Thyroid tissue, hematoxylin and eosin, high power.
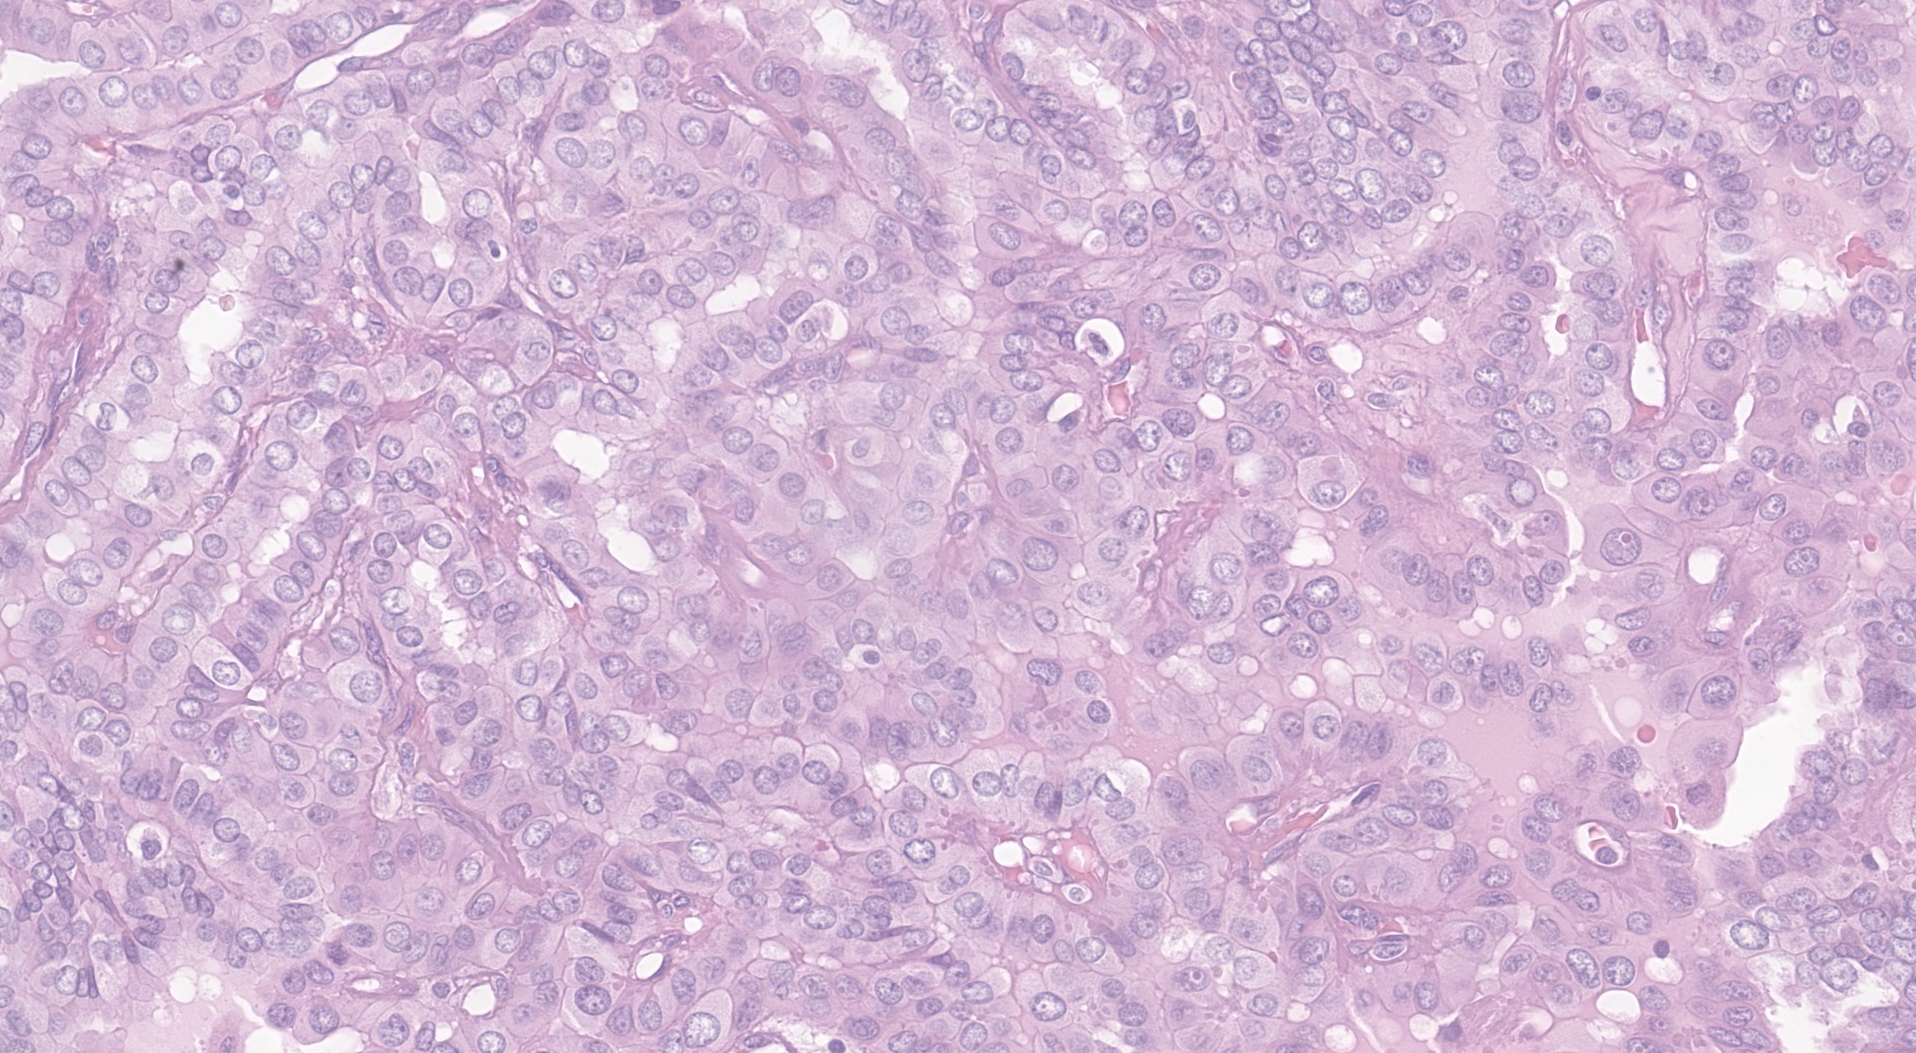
The appearance is that of papillary thyroid carcinoma.